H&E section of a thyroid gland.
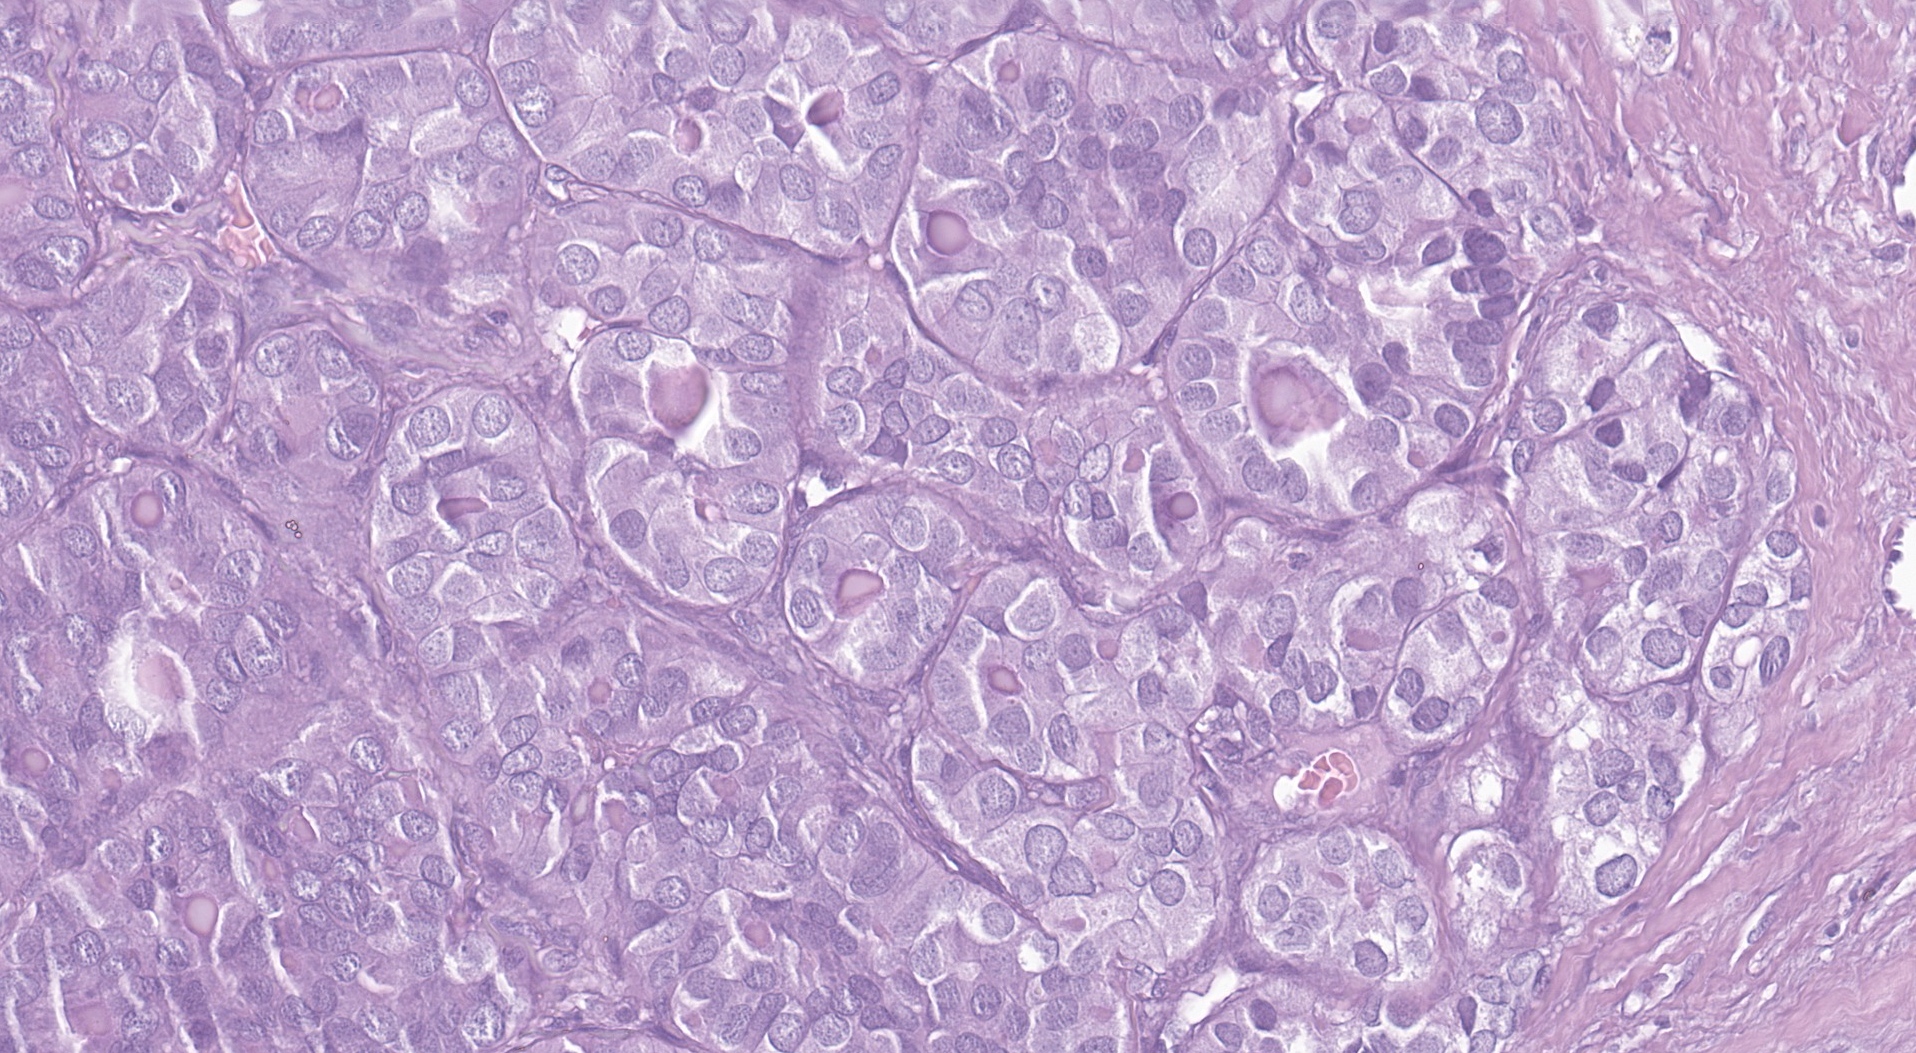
Microscopy: features of papillary thyroid carcinoma.